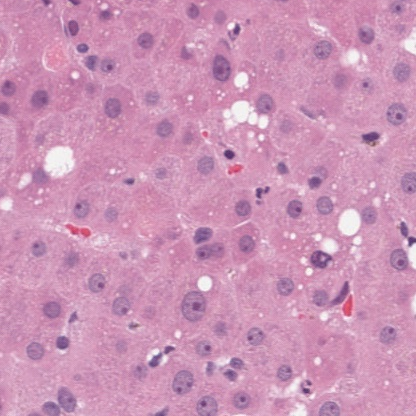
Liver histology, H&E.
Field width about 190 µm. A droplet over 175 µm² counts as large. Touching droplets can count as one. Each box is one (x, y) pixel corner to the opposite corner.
Fat droplets take up about 2.5% of the tissue in this field, mostly small droplets by area: 1 large droplet (about 0.5% of the tissue) and about 65 small droplets.